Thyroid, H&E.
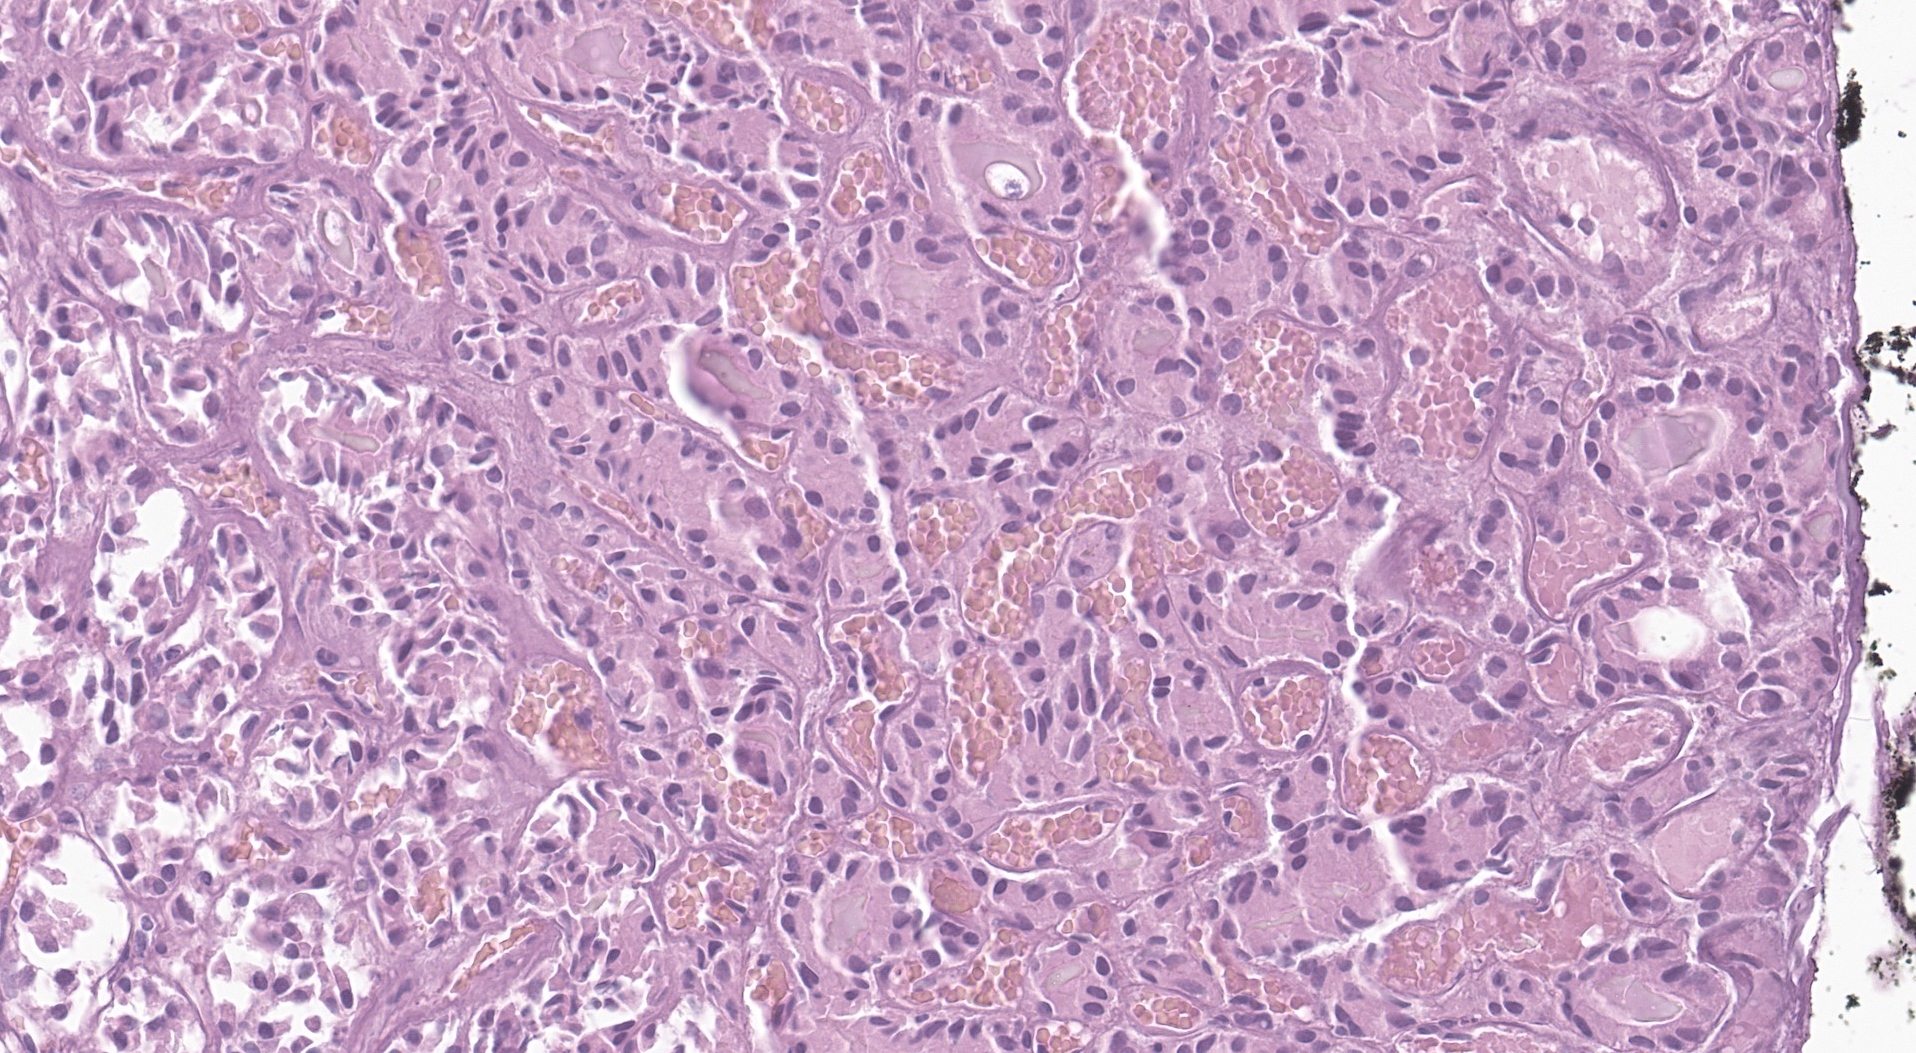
Impression: no sign of papillary carcinoma.